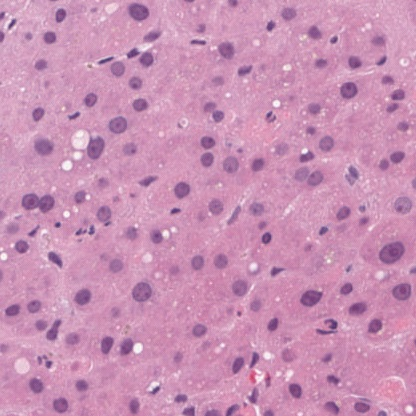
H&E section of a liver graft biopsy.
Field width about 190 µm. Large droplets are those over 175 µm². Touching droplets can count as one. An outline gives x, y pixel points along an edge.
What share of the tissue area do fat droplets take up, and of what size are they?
About 1.1%.
Only small droplets, about 55 in all.